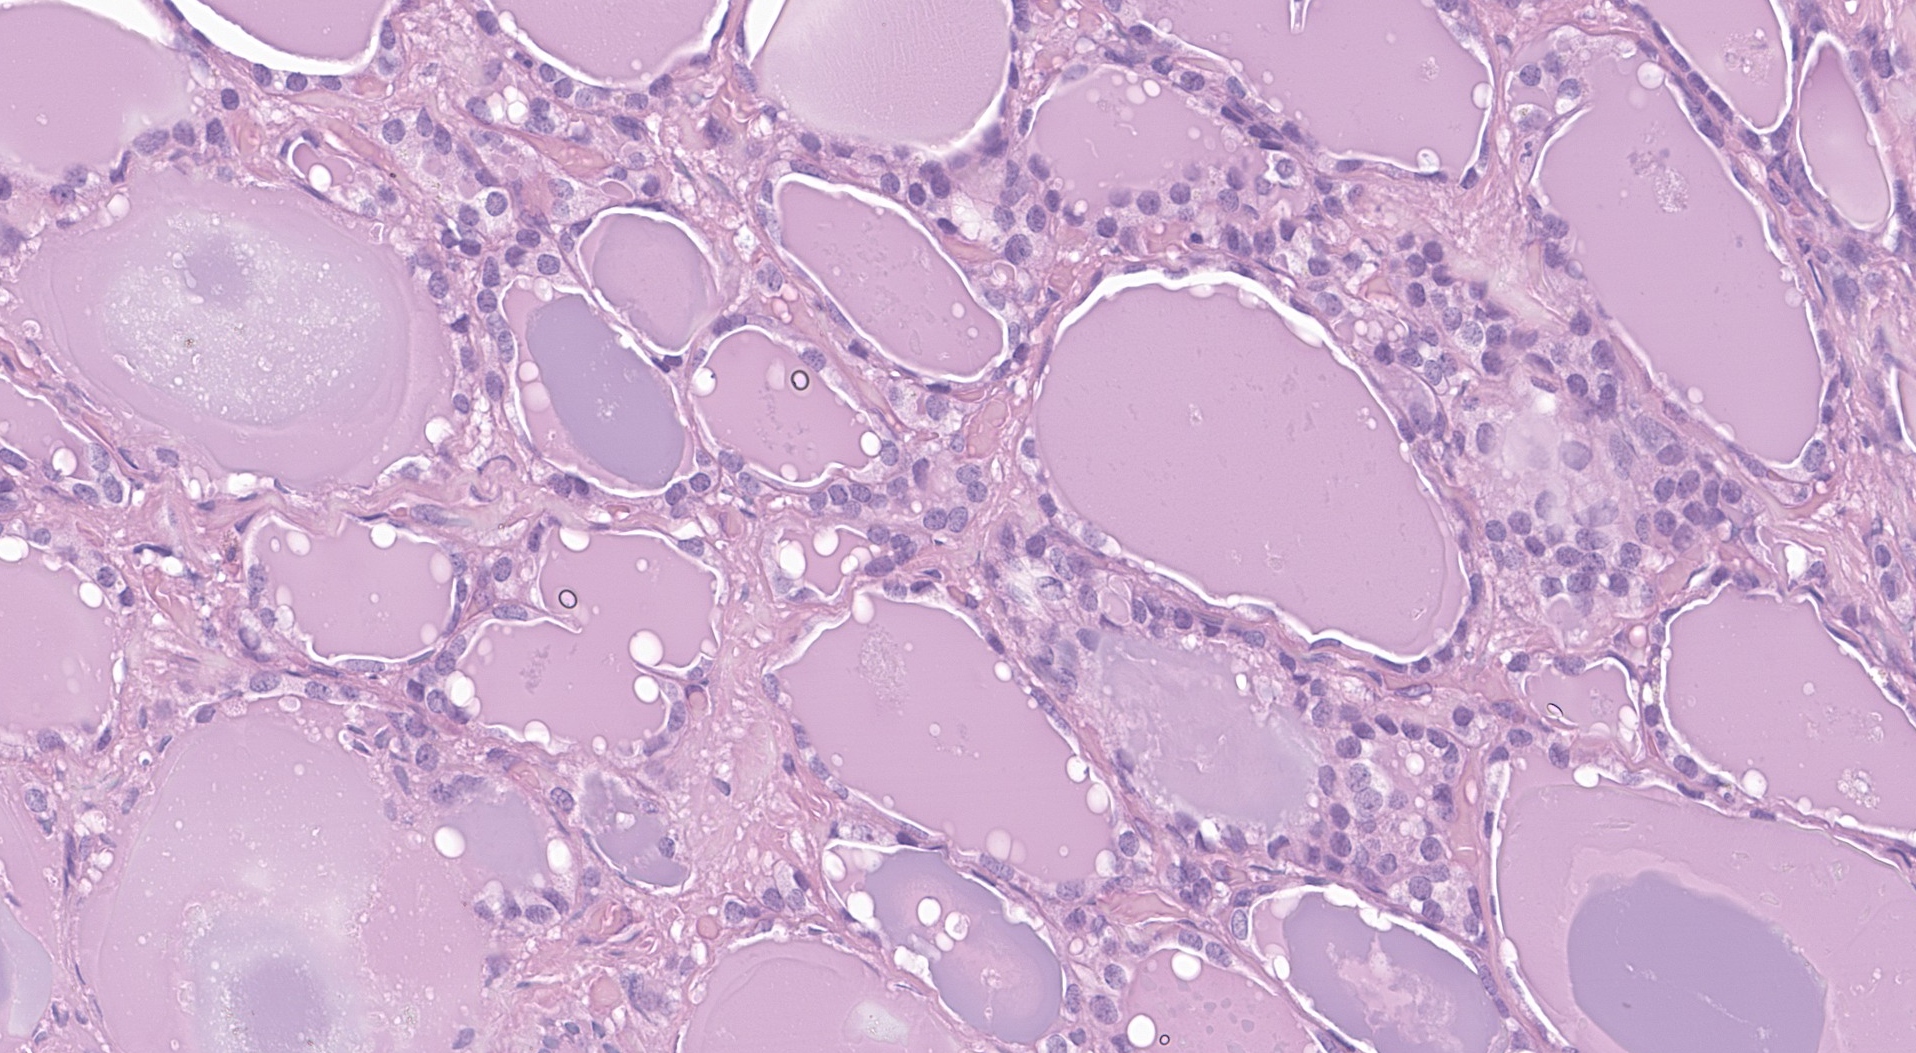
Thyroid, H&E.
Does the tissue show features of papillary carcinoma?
No. There are no features of papillary thyroid carcinoma.